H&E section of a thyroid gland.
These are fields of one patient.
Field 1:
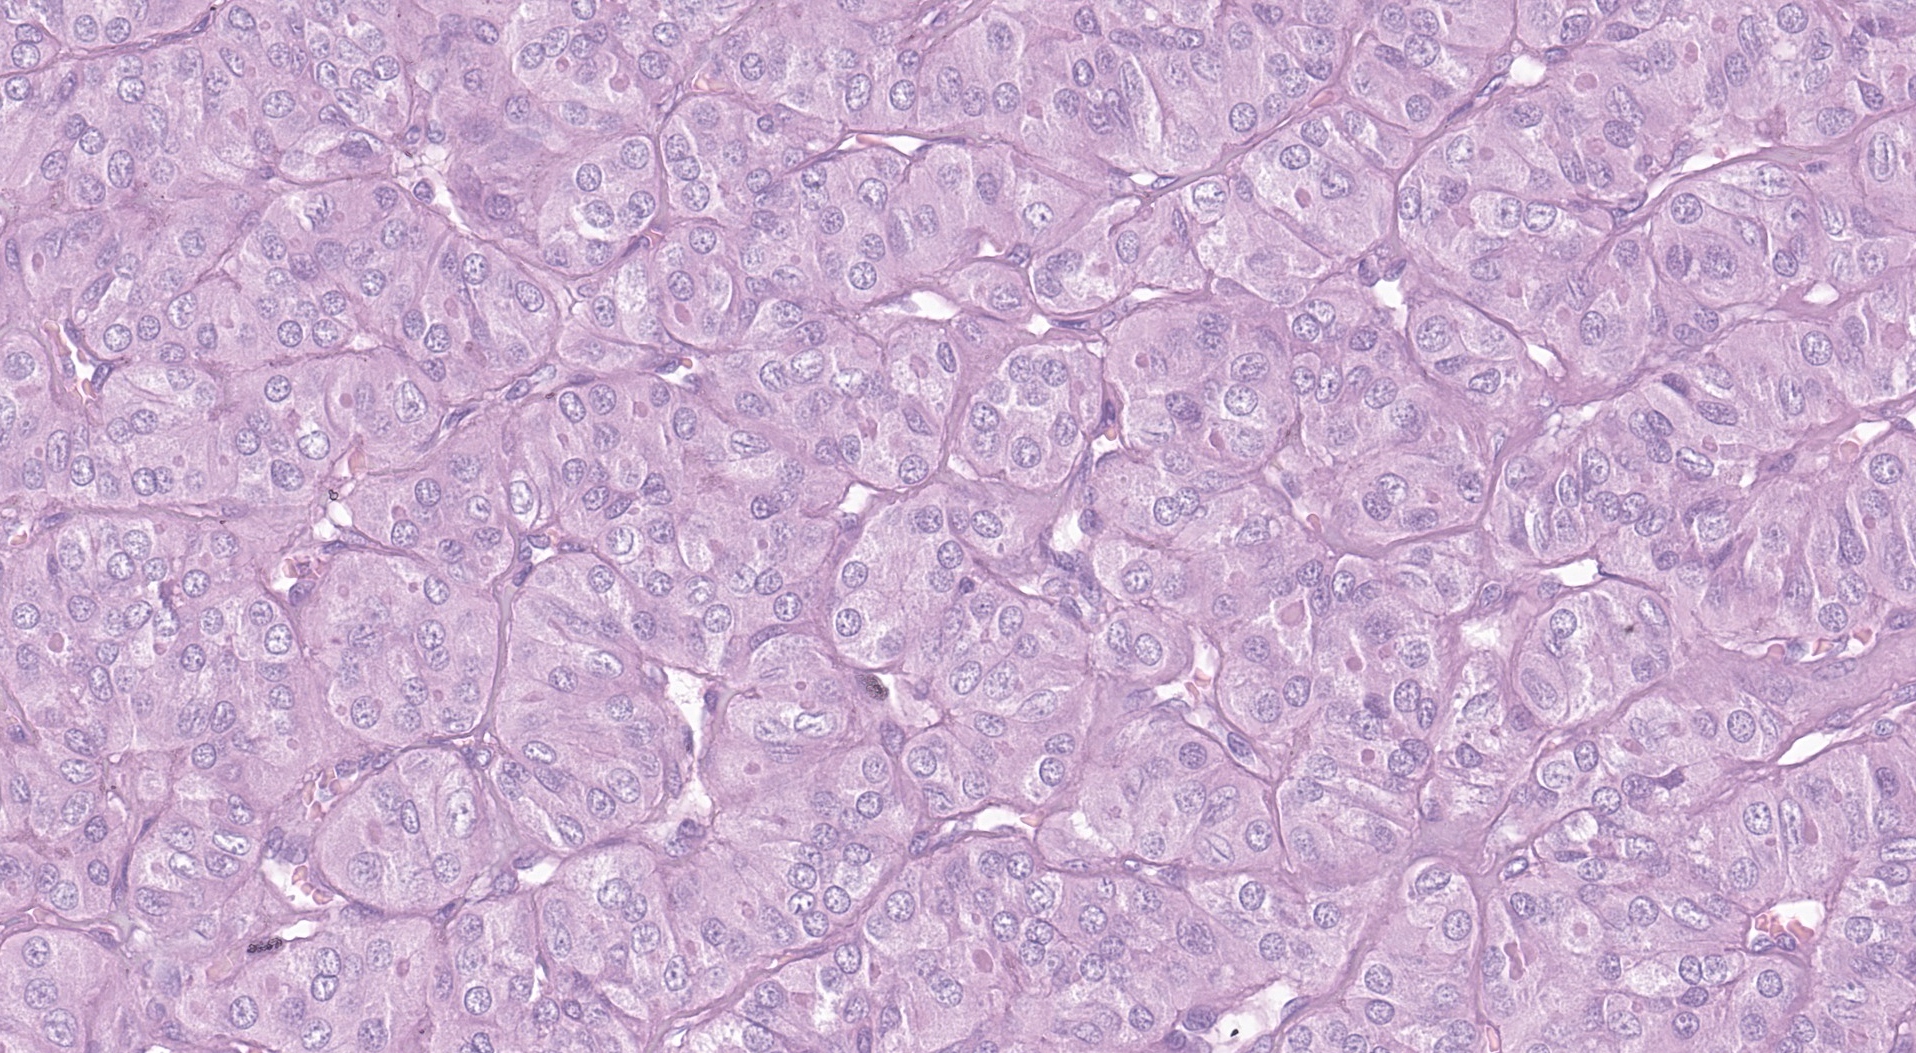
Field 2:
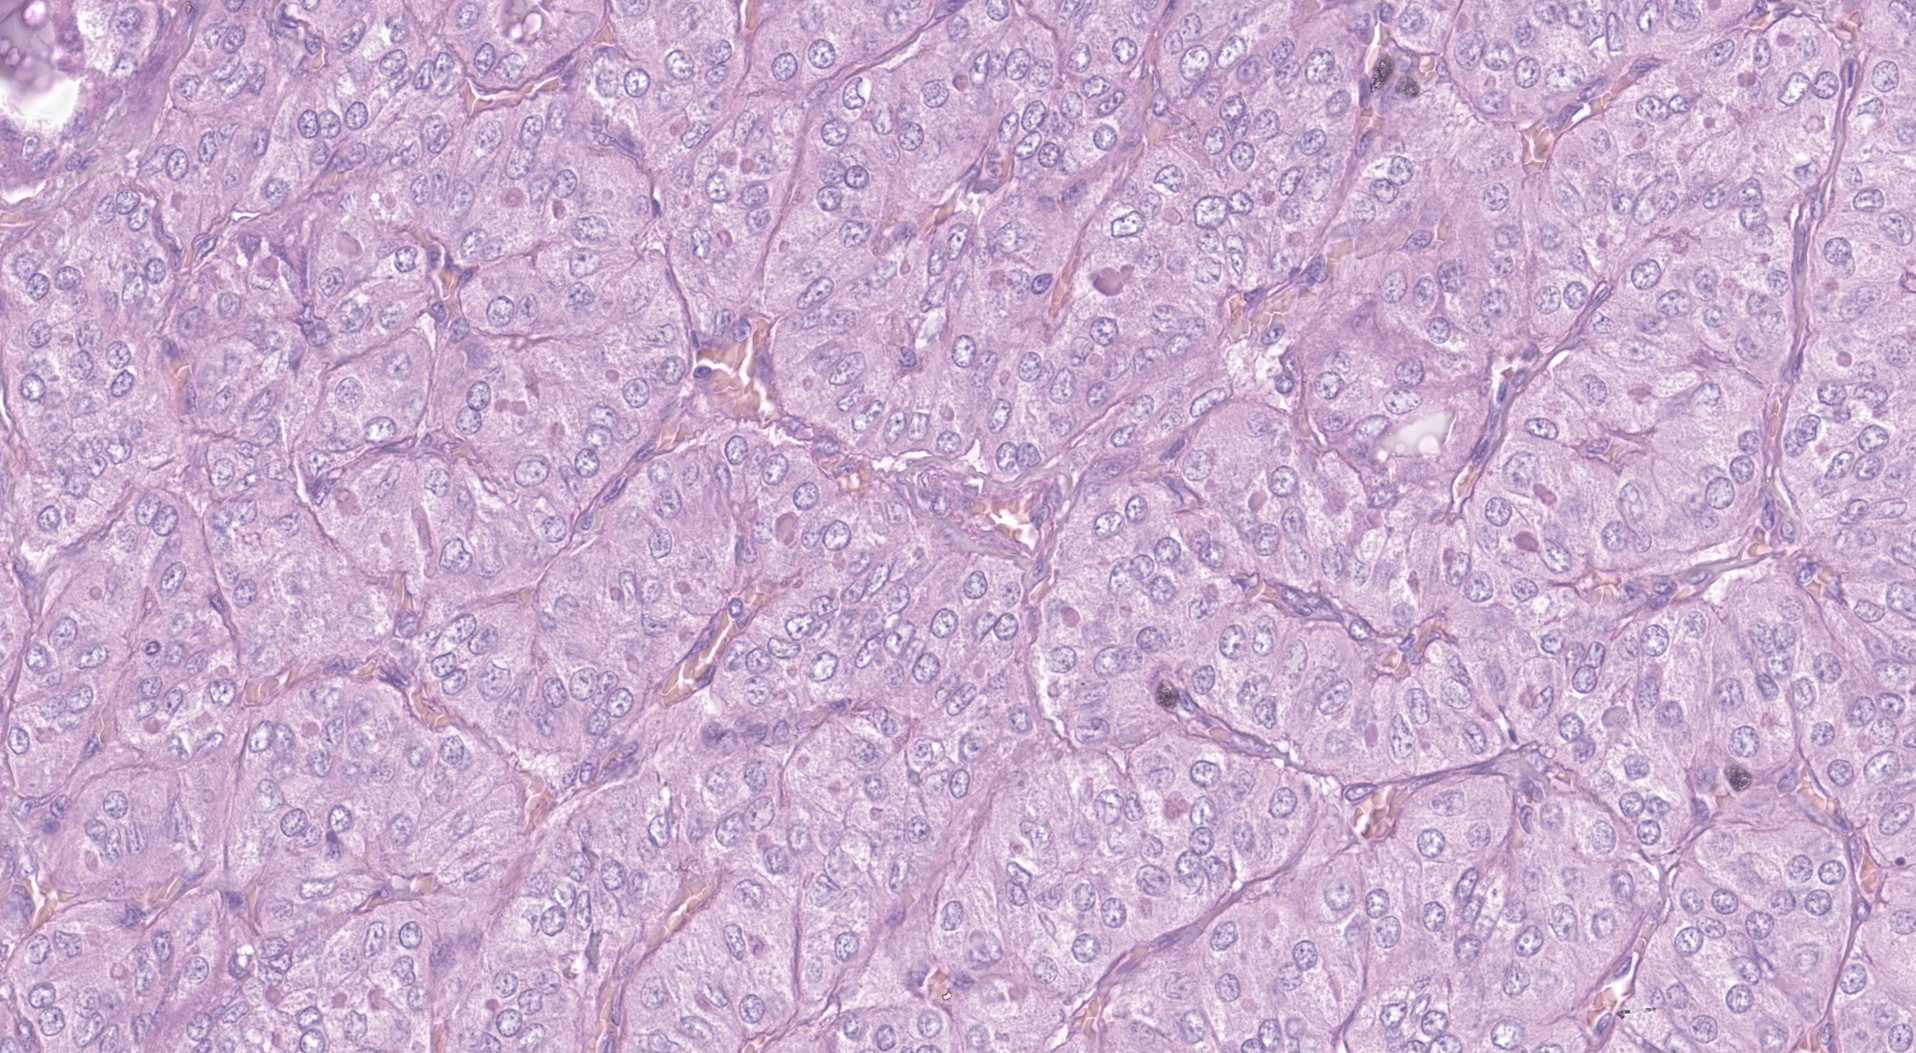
Field 1: consistent with papillary carcinoma.
Field 2: consistent with papillary carcinoma.